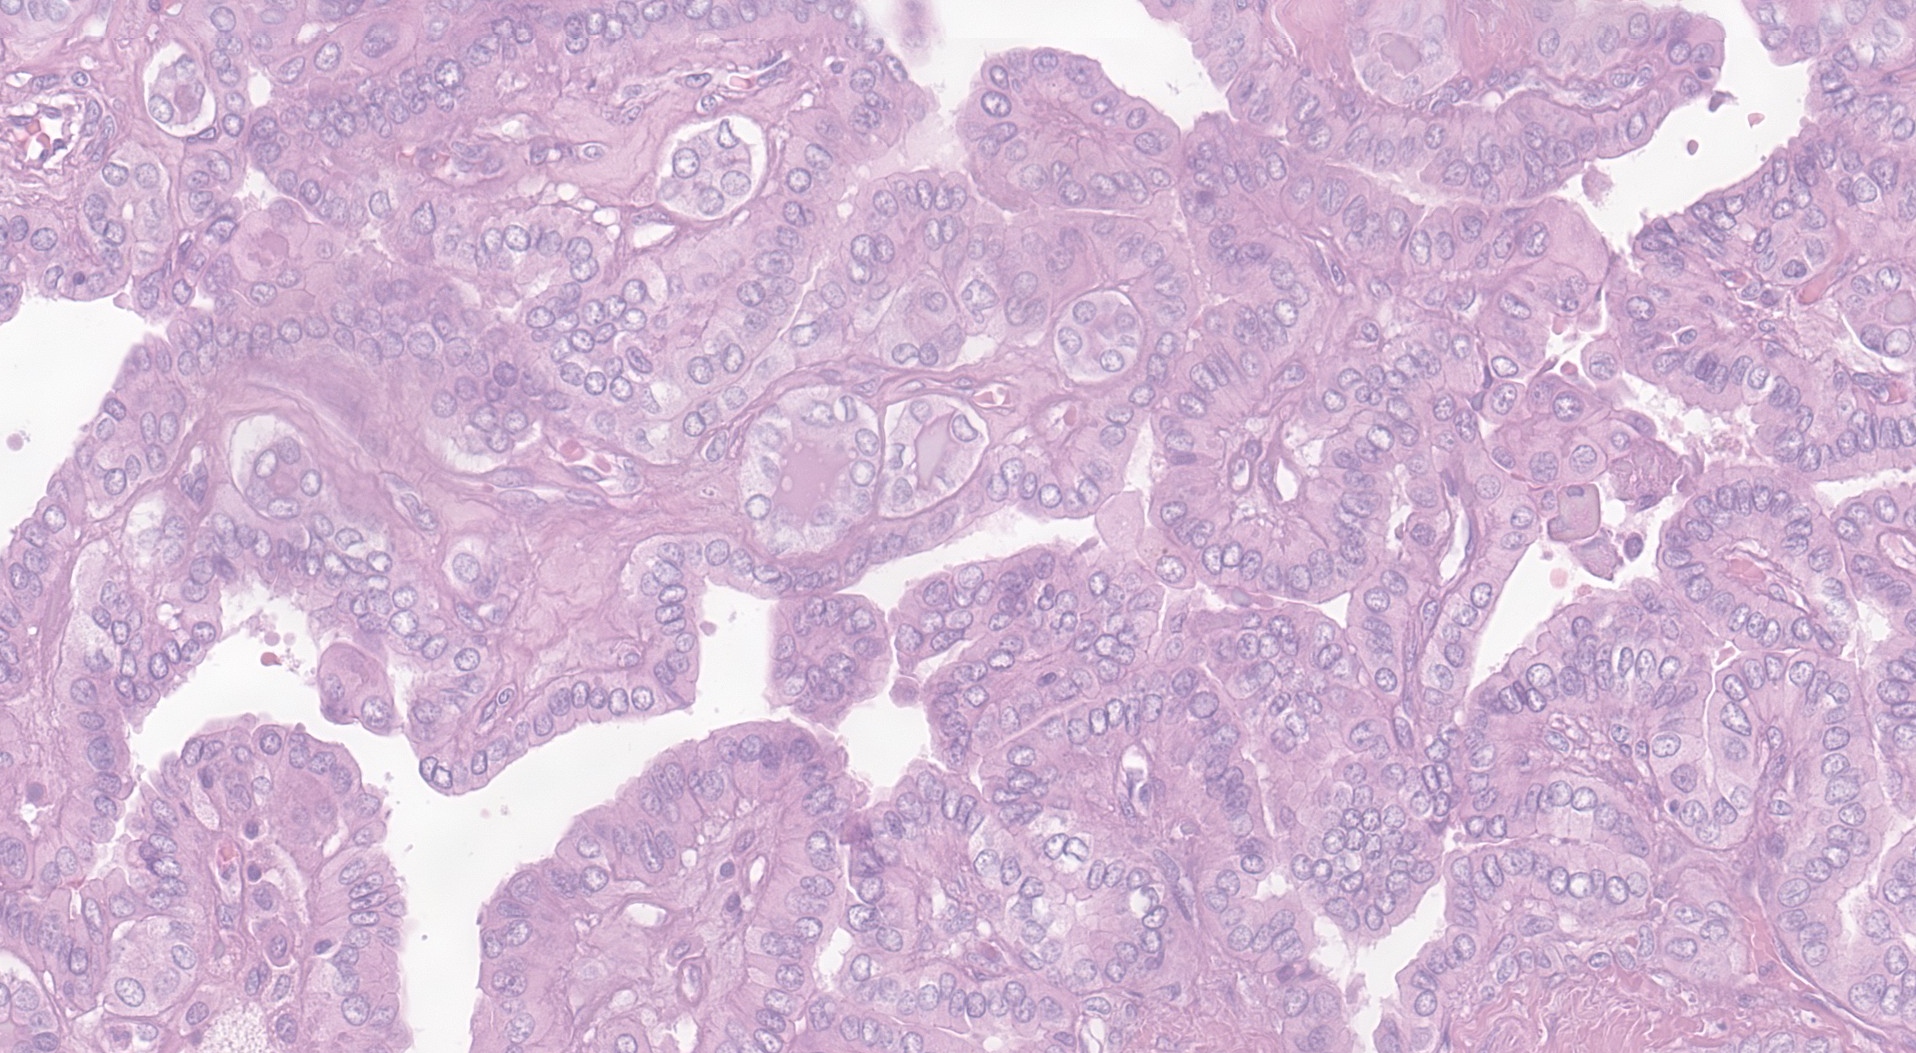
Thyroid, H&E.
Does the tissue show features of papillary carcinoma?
Yes. The appearance is that of papillary thyroid carcinoma.